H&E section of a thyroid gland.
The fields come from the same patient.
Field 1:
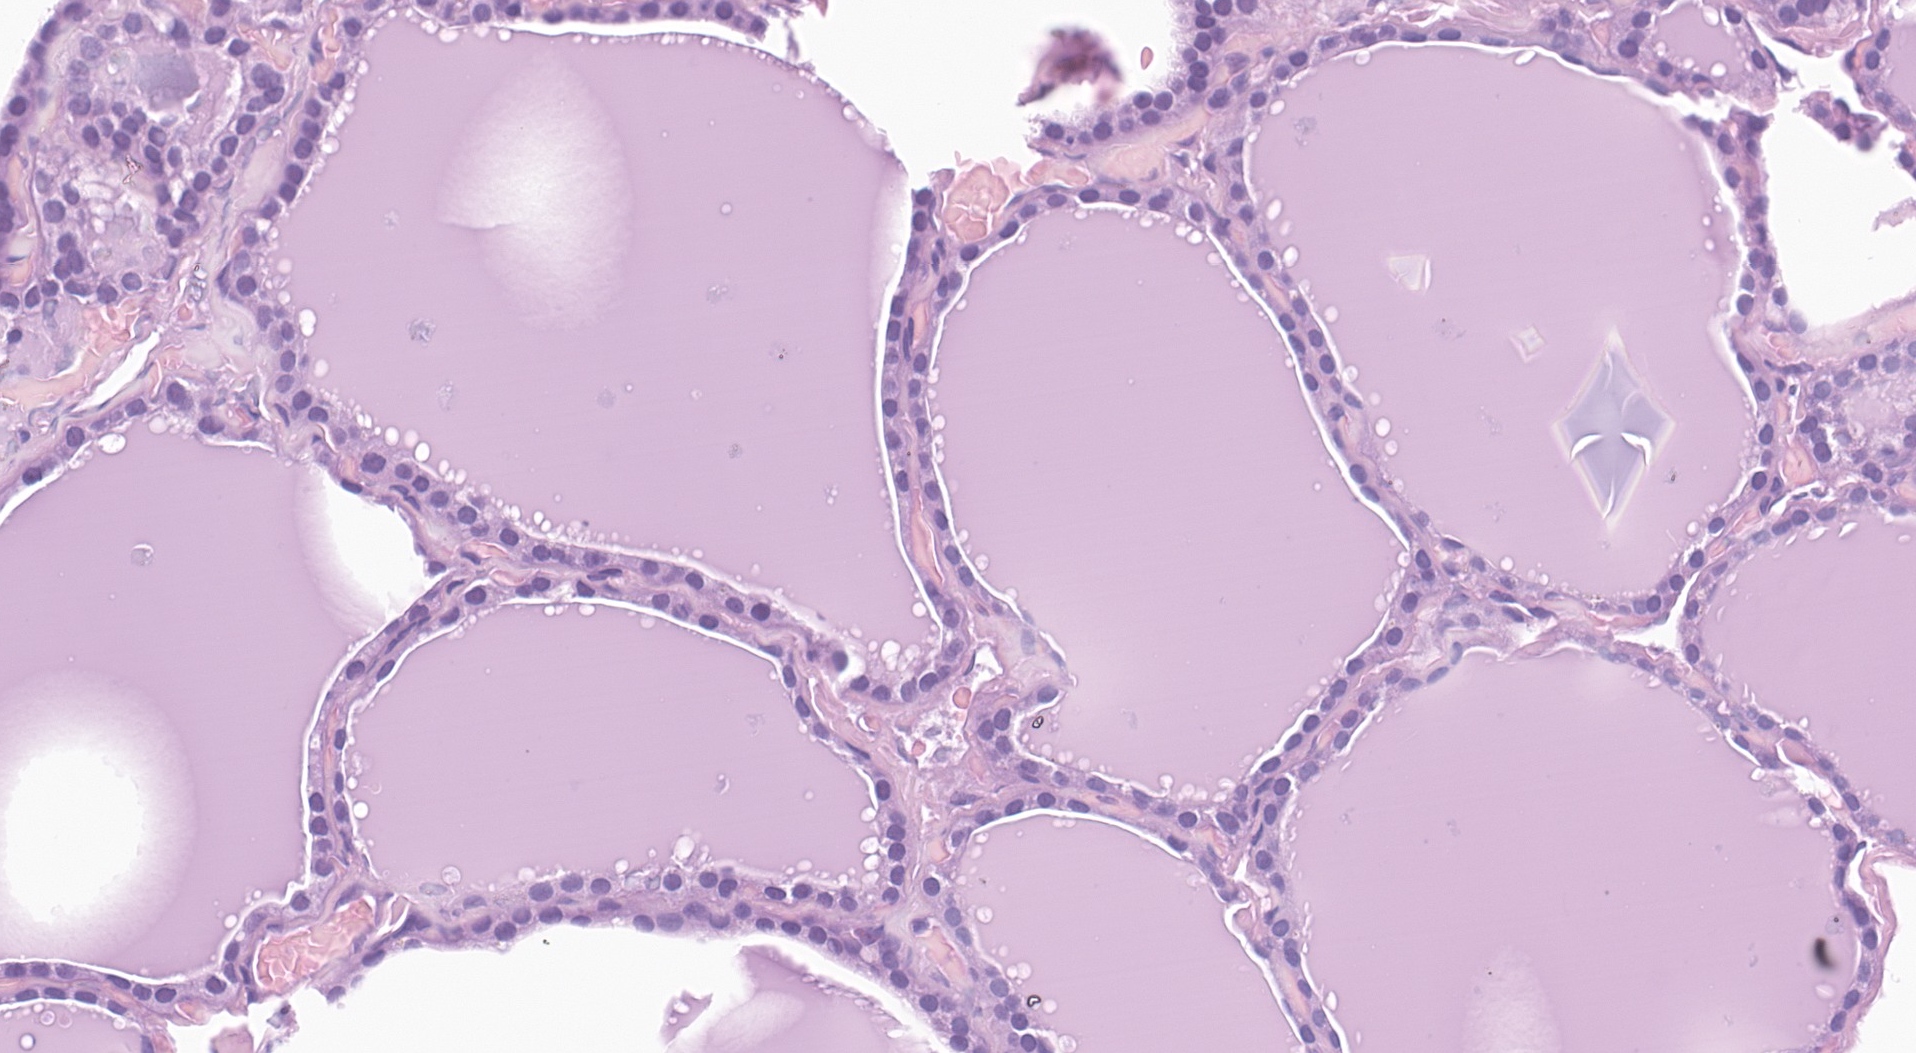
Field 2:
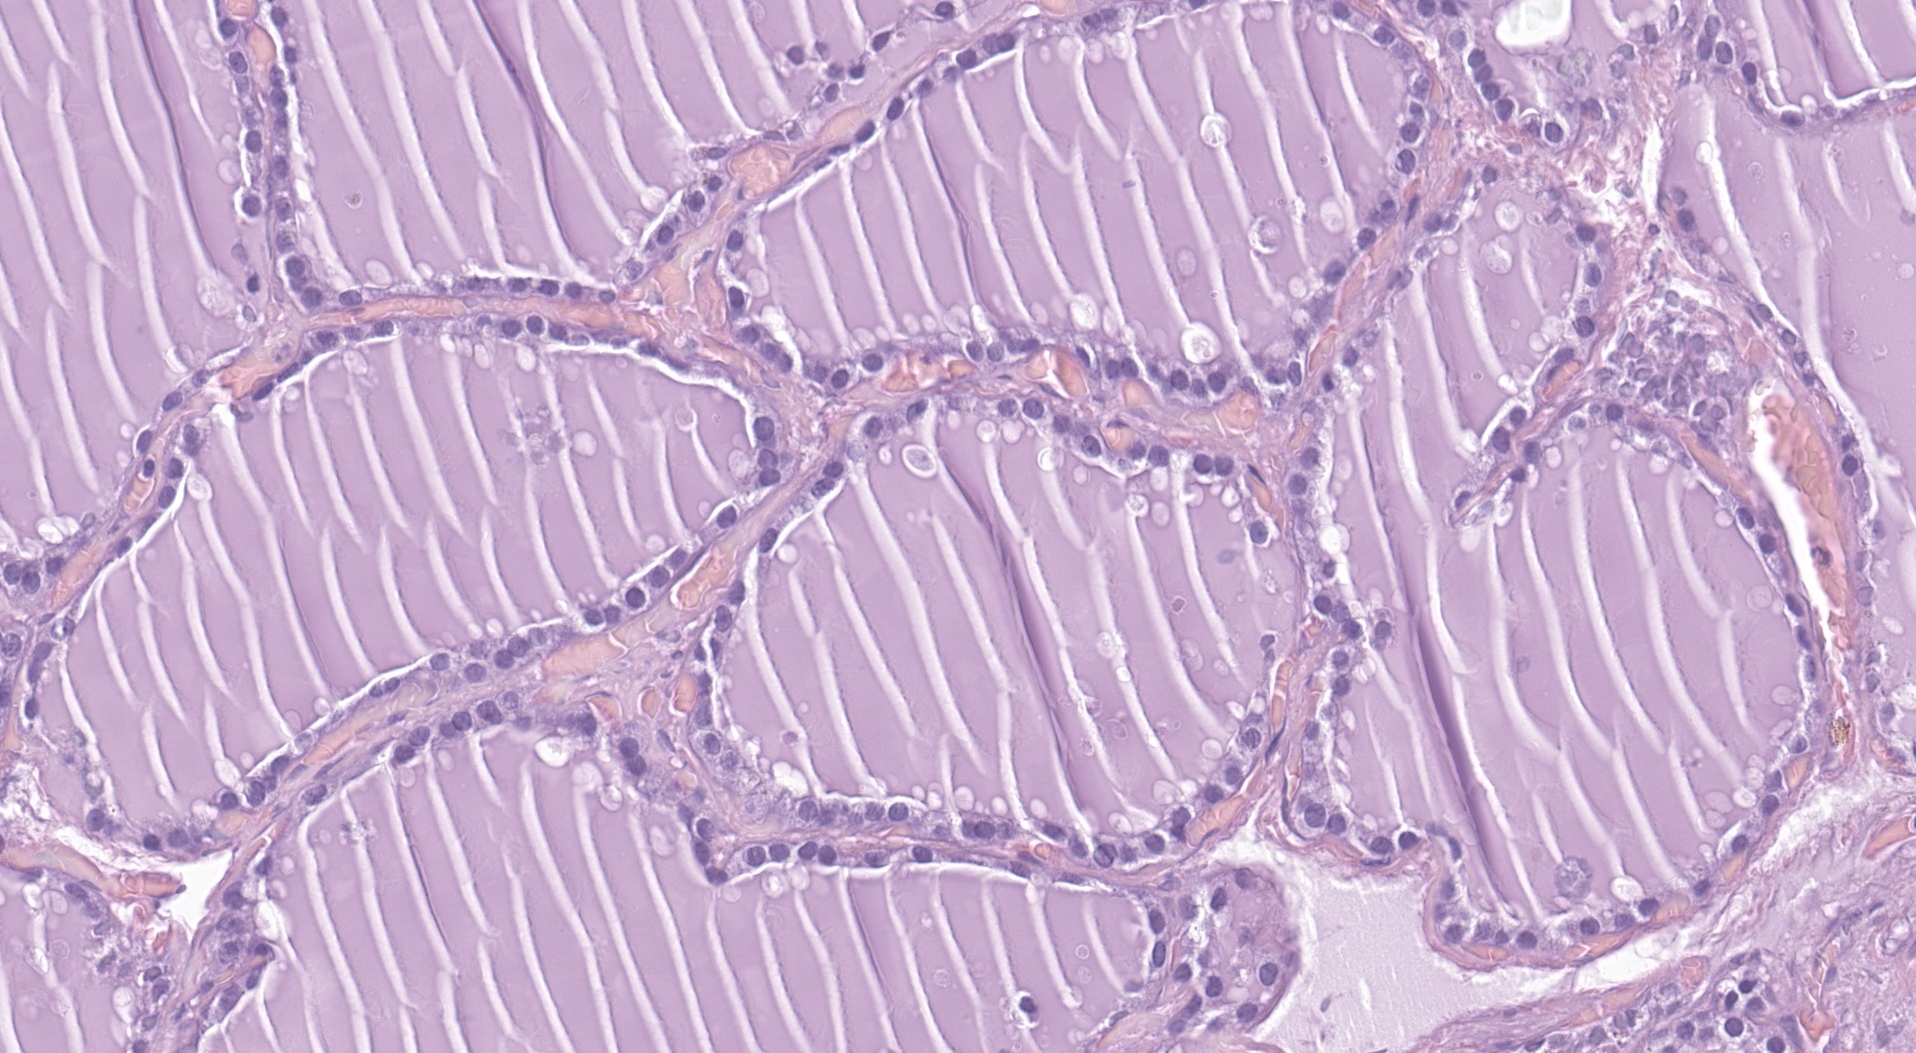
There are no features of papillary thyroid carcinoma.